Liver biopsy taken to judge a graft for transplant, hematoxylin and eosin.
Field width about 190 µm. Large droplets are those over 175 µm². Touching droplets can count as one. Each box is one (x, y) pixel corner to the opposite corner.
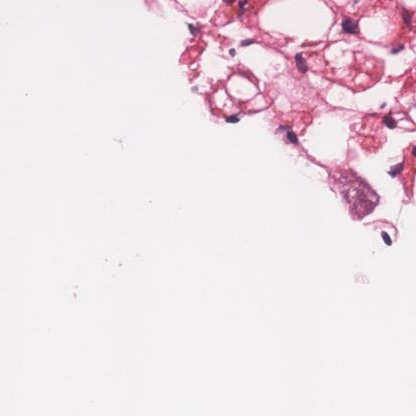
Fat droplets take up about 17% of the tissue in this field, a mix of large and small droplets: 2 large fat droplets (about 11% of the tissue) and 8 small fat droplets.
The large fat droplets:
(258, 0) to (332, 37)
(300, 113) to (350, 165)